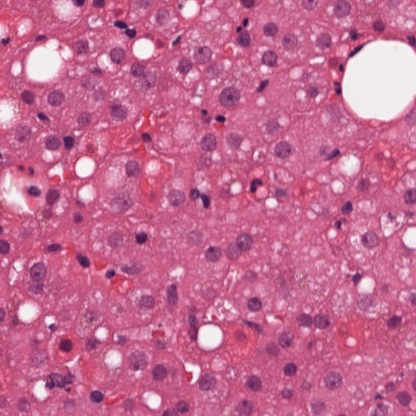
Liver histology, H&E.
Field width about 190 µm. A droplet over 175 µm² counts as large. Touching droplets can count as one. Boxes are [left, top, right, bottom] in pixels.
Steatosis: about 7% of the tissue area
Pattern: a mix of large and small droplets
Droplets: 2 large droplets (about 3% of the tissue) and about 45 small droplets
Large droplets:
[30, 46, 58, 82]
[339, 45, 415, 125]